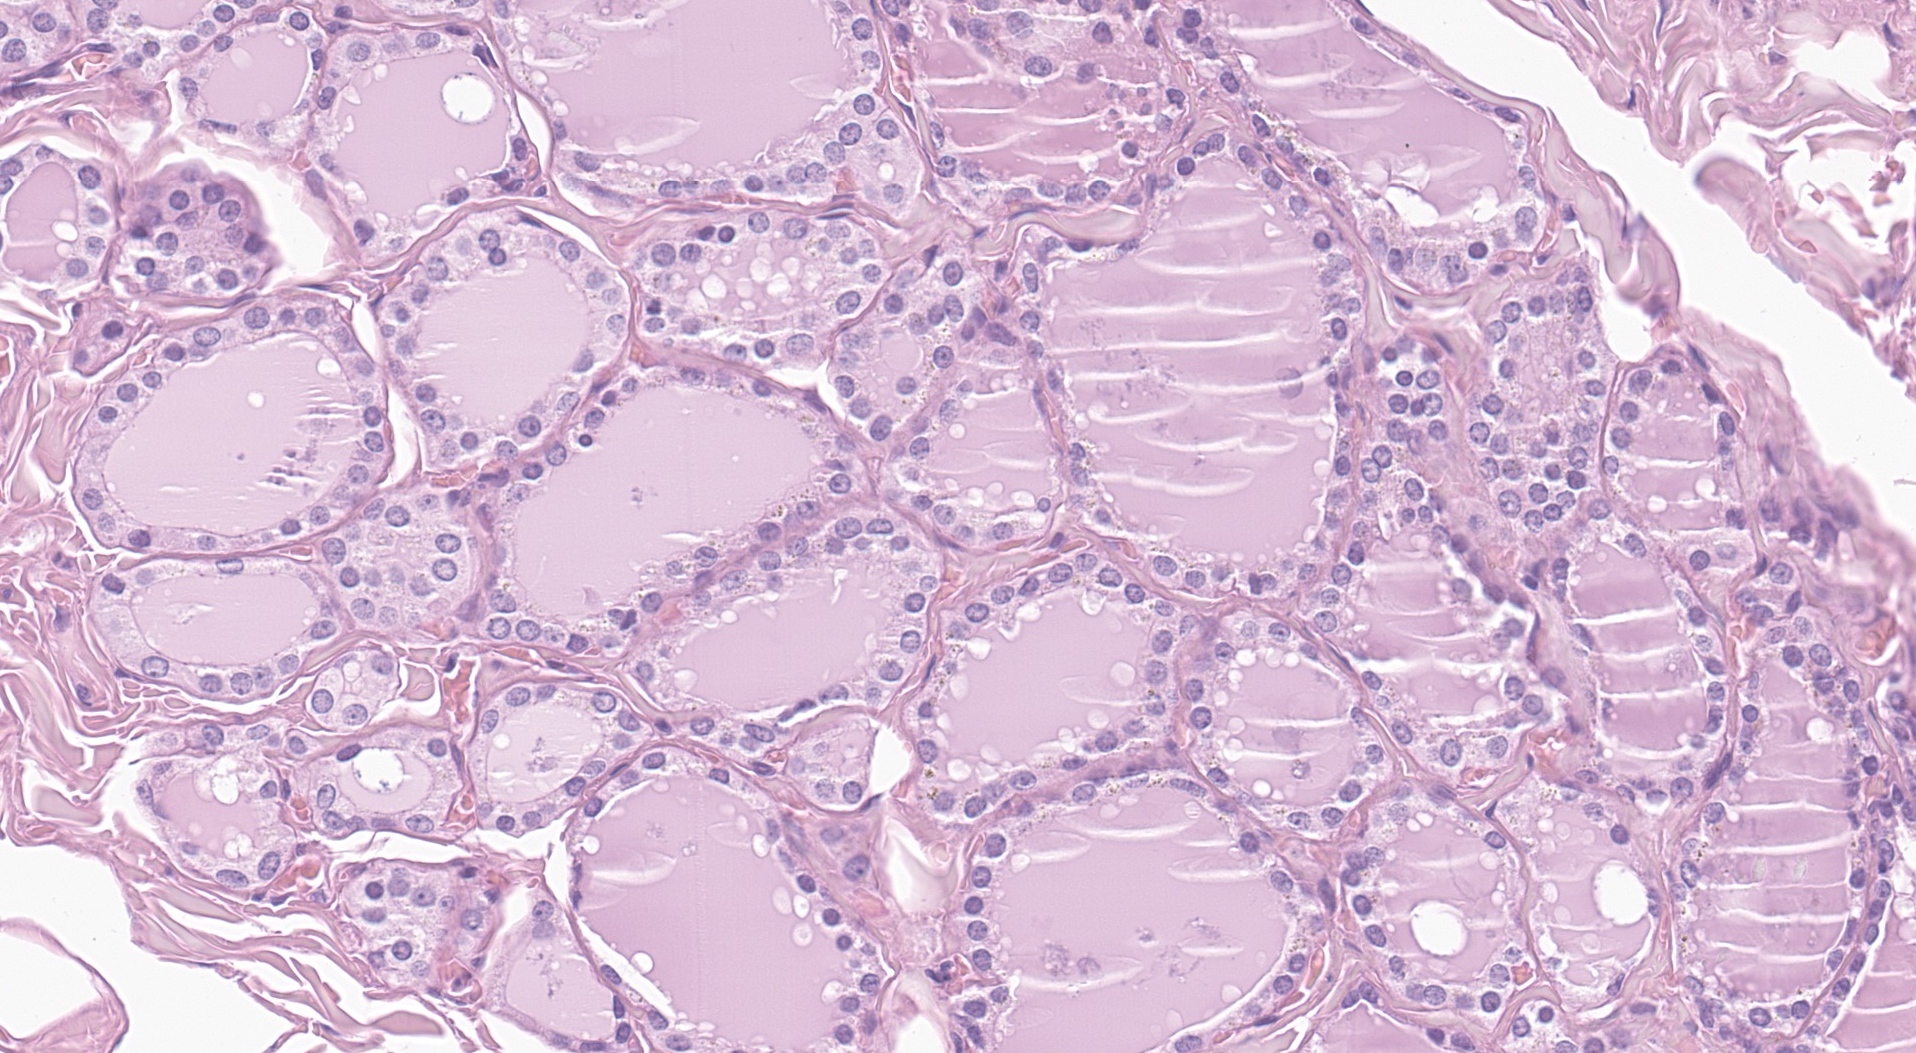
H&E section of a thyroid gland.
Impression: no sign of papillary carcinoma.